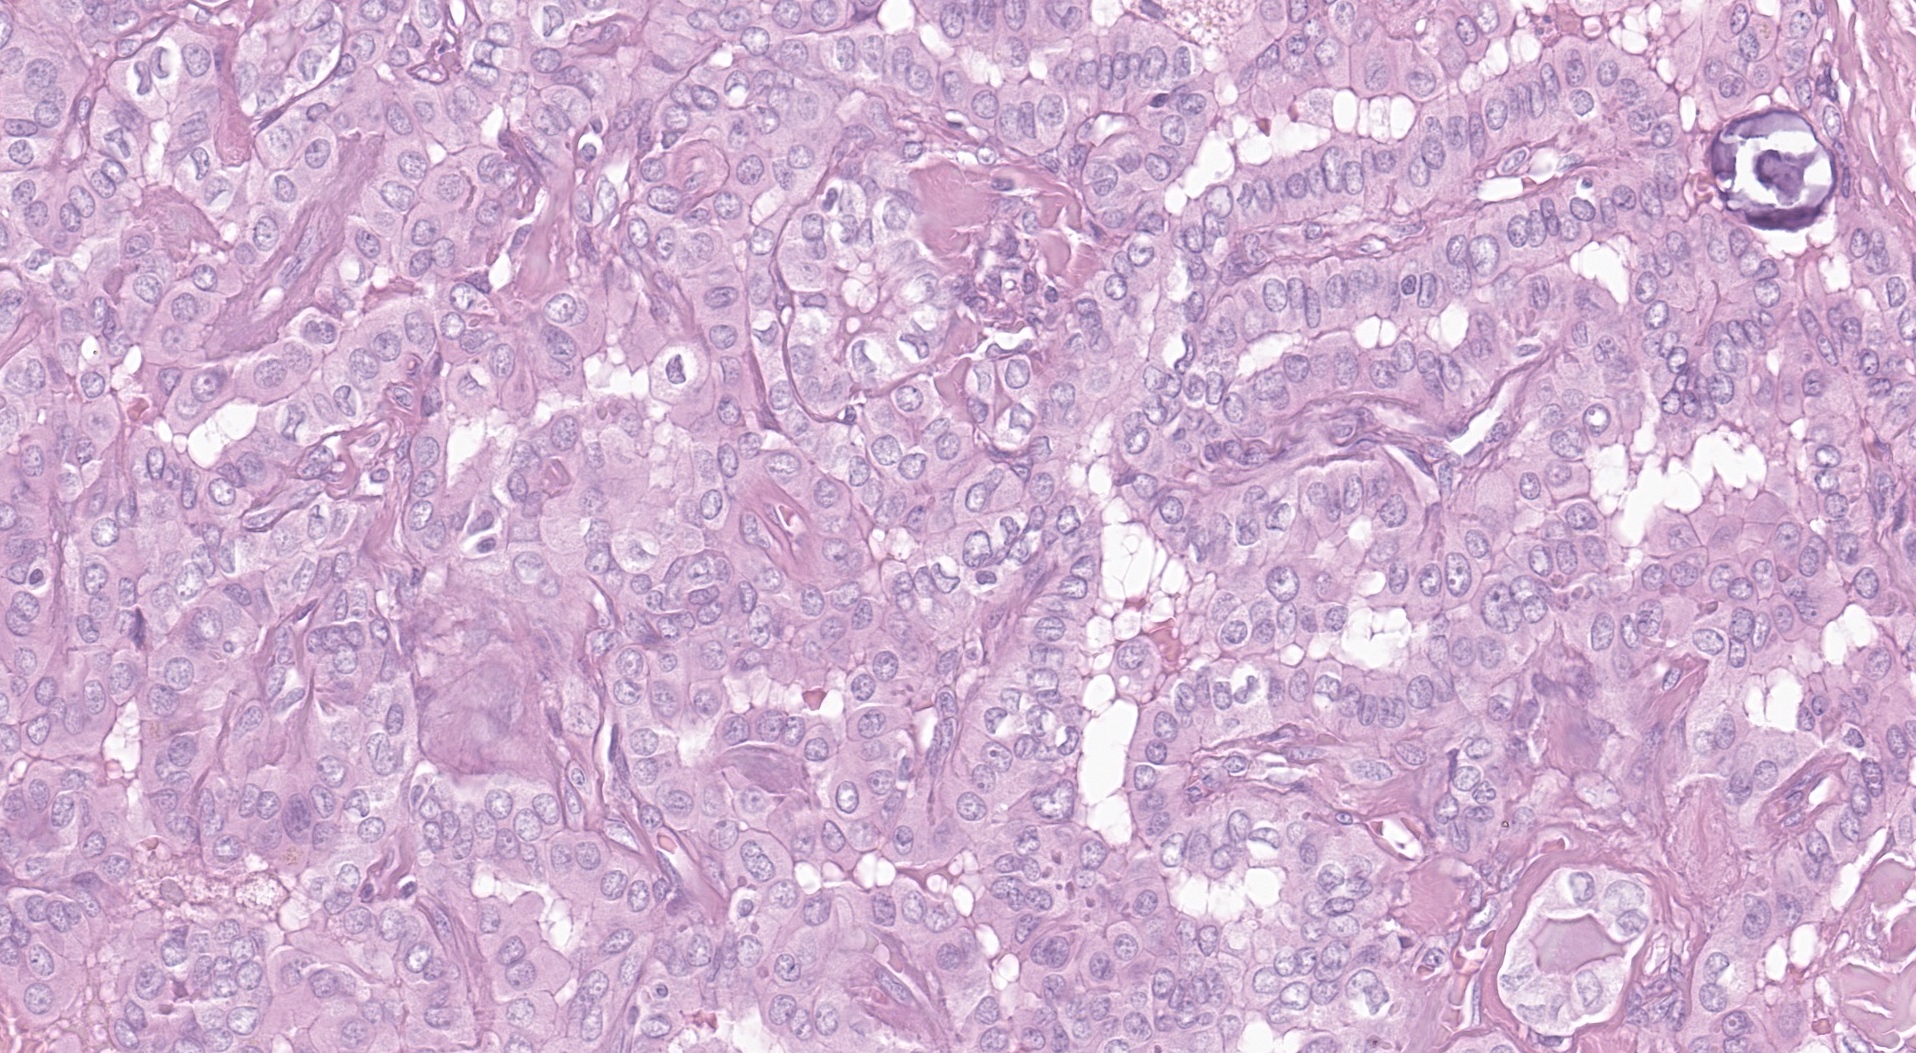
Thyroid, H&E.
Findings: features of papillary thyroid carcinoma.